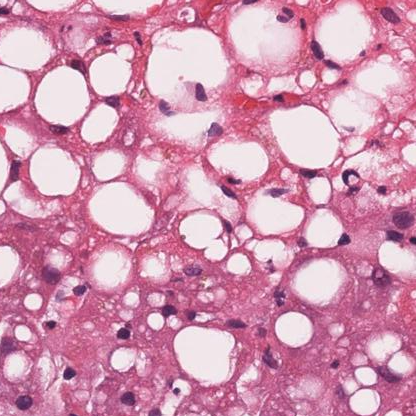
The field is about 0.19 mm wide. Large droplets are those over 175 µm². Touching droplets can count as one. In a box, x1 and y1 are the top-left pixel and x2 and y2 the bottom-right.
H&E section of a liver graft biopsy.
Steatosis: about 31% of the tissue area
Pattern: mostly large droplets by area
Droplets: about 25 large fat droplets (about 24% of the tissue) and about 60 small fat droplets